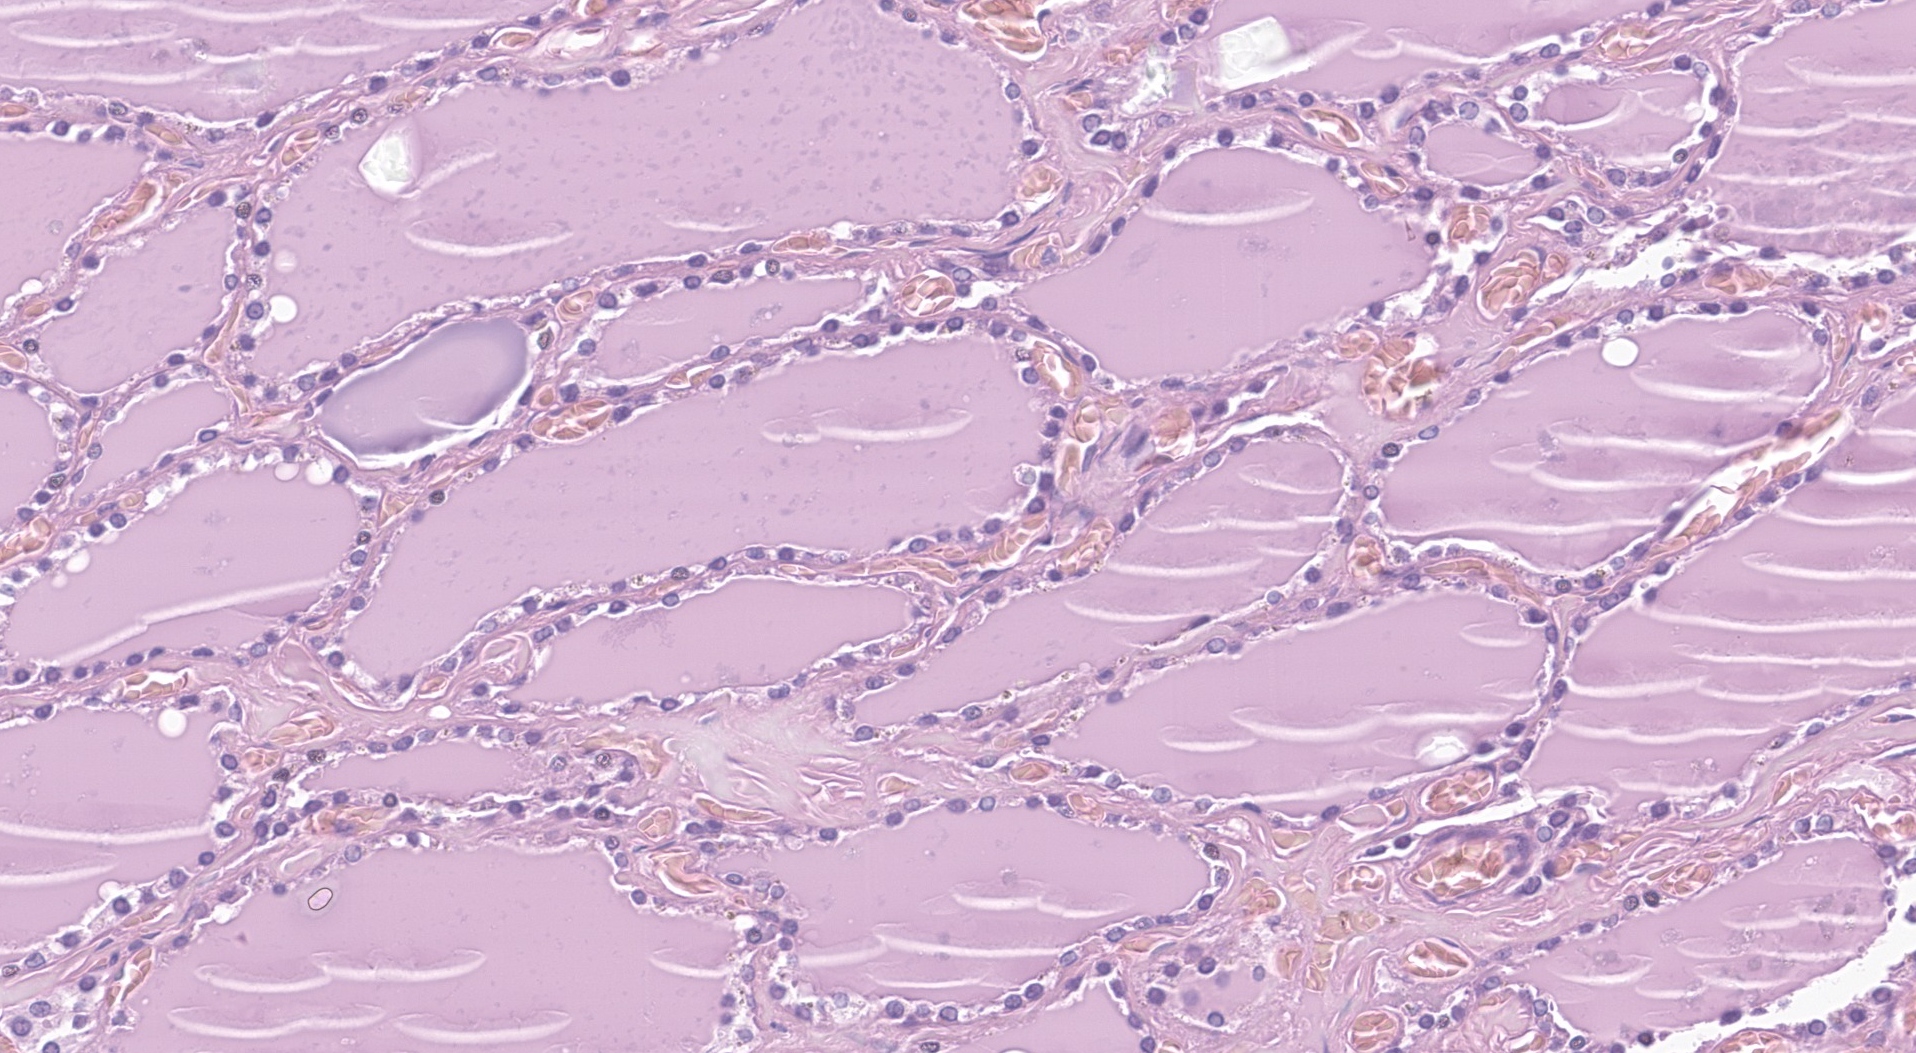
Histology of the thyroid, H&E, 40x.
Microscopy: no features of papillary thyroid carcinoma.